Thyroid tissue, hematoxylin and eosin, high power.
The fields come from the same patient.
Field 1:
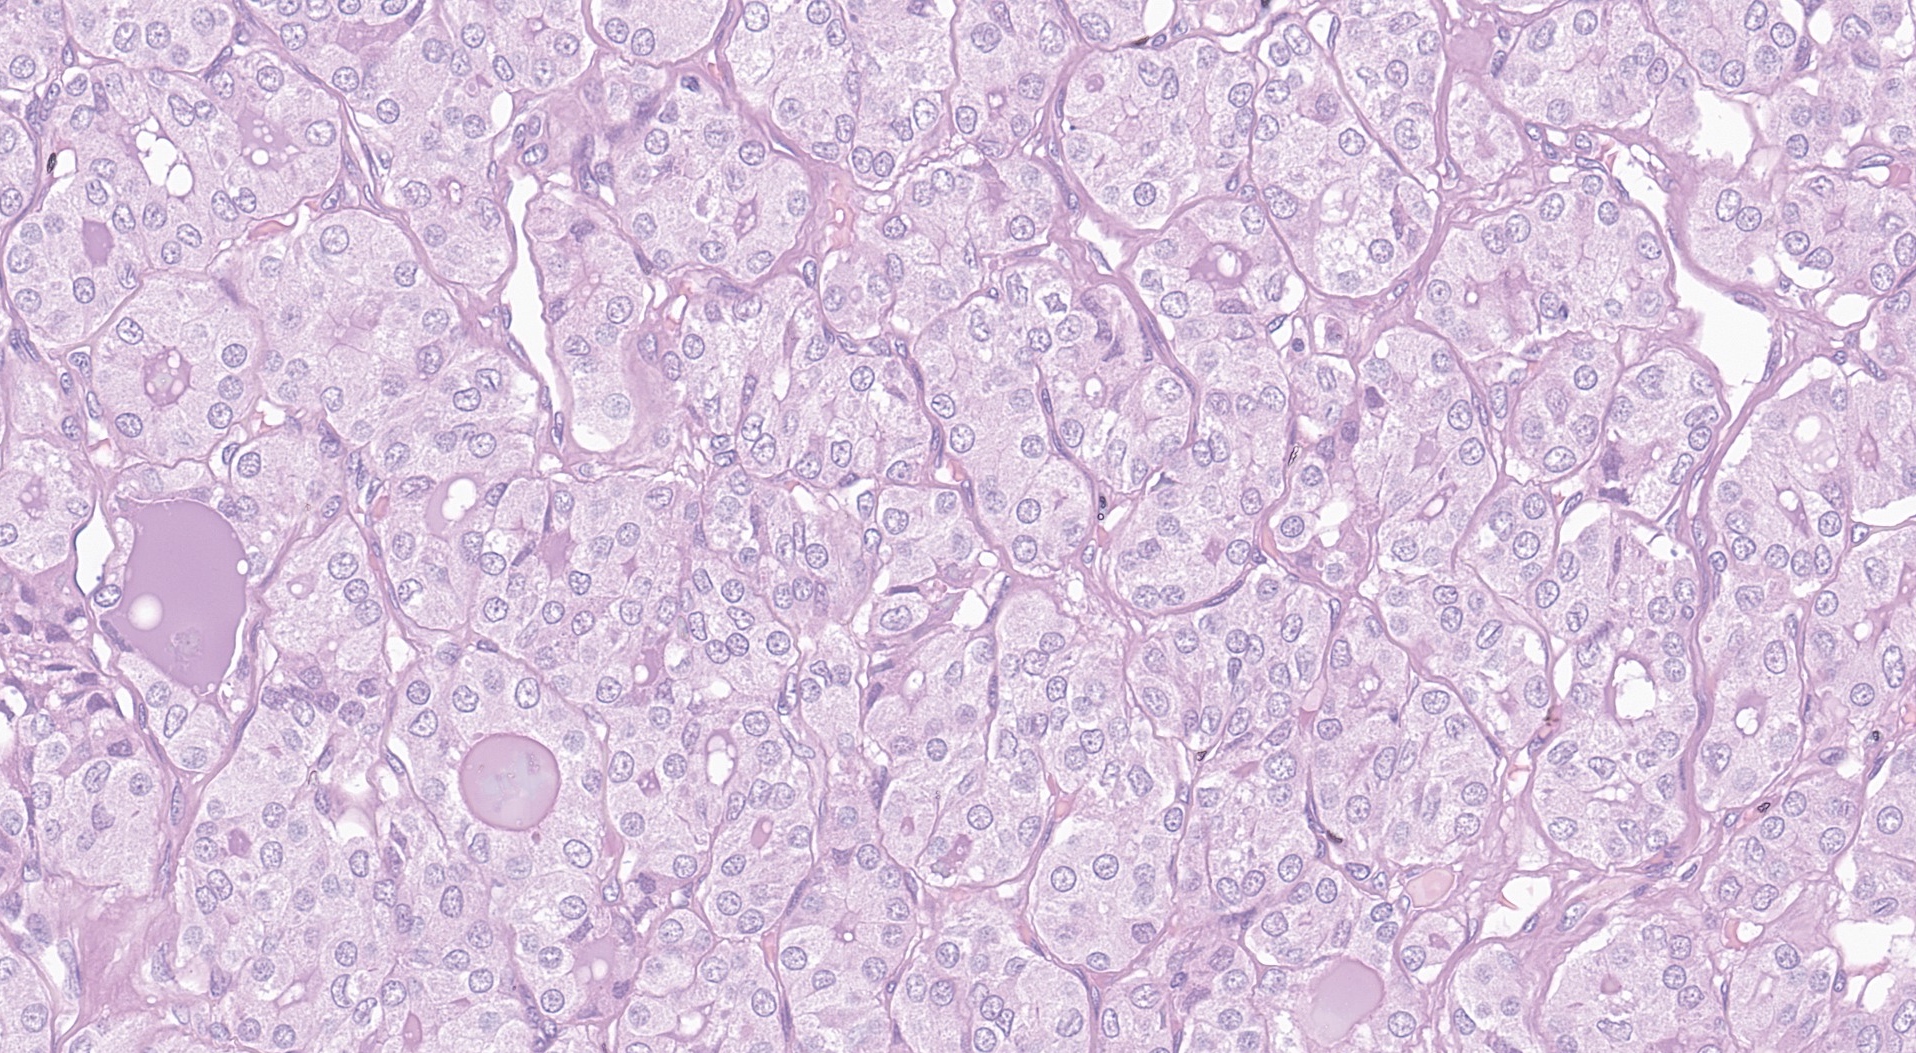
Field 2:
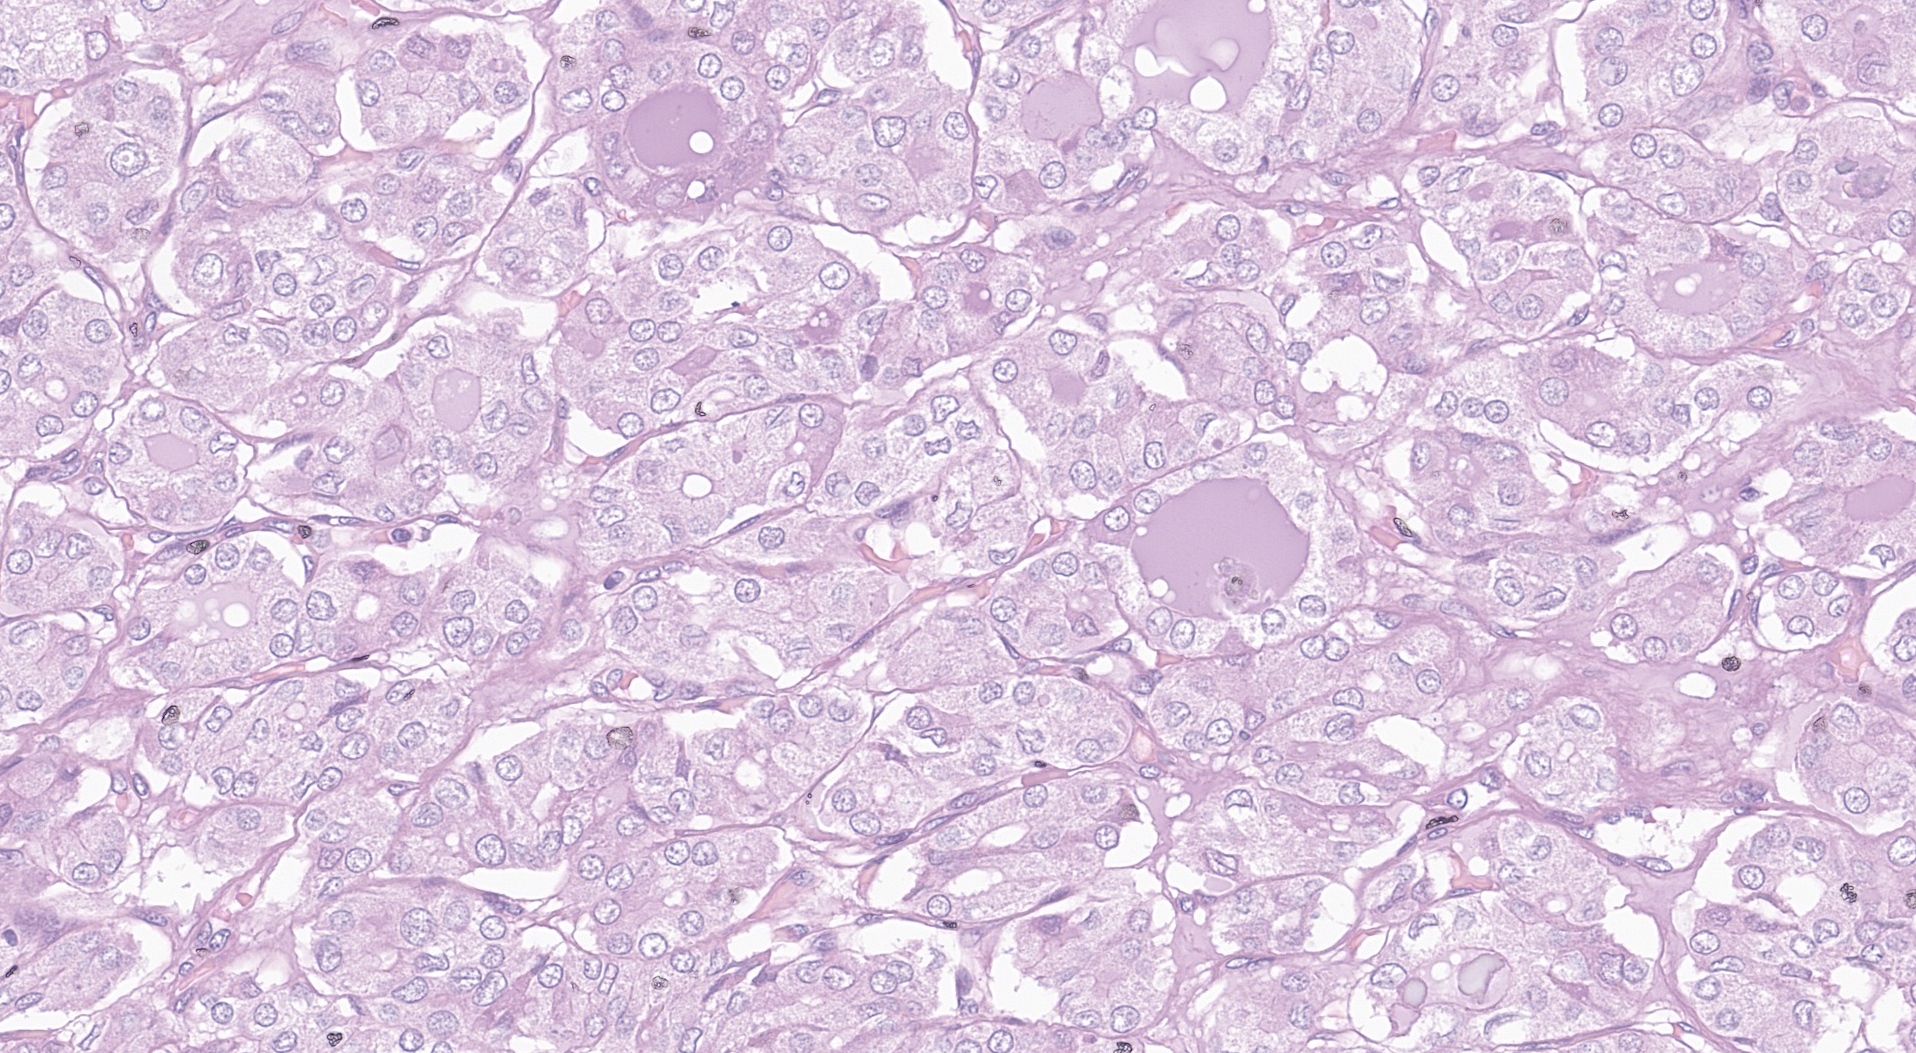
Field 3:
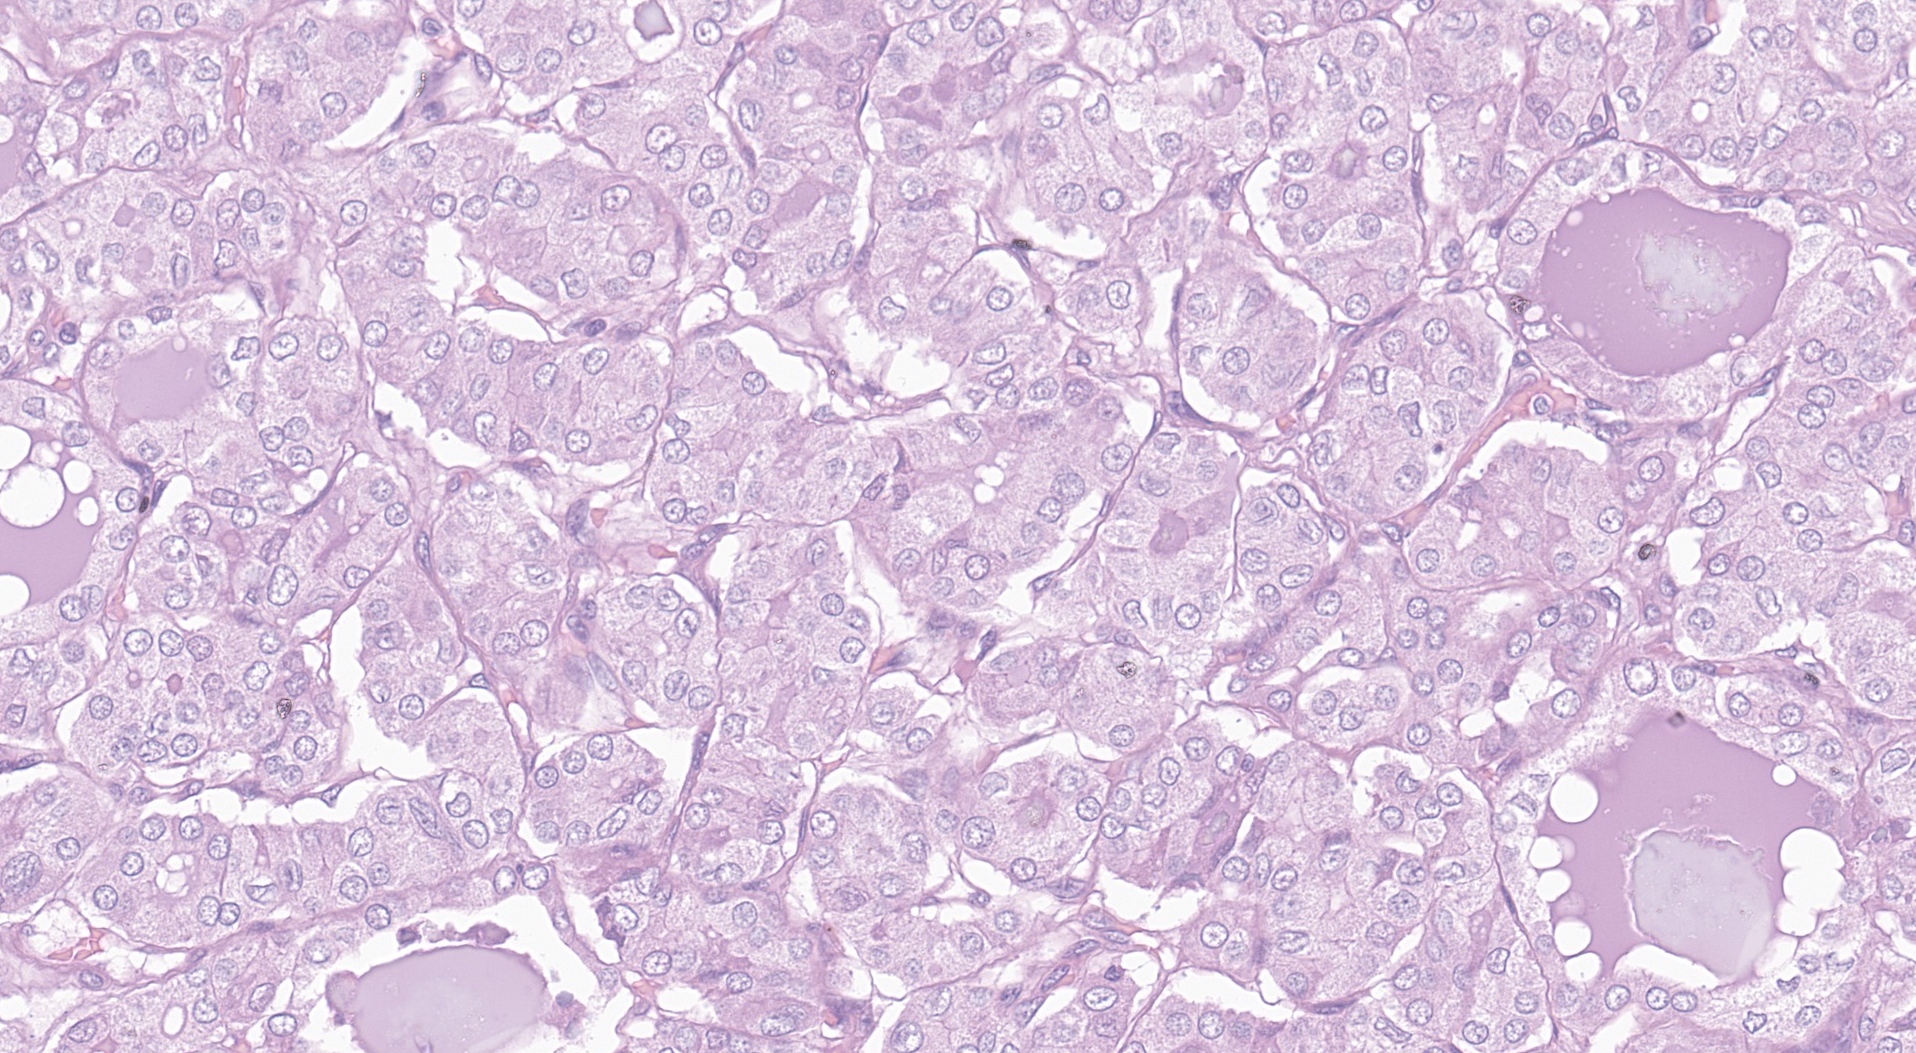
Field 1: features of papillary thyroid carcinoma (PTC).
Field 2: features of papillary thyroid carcinoma (PTC).
Field 3: features of papillary thyroid carcinoma (PTC).